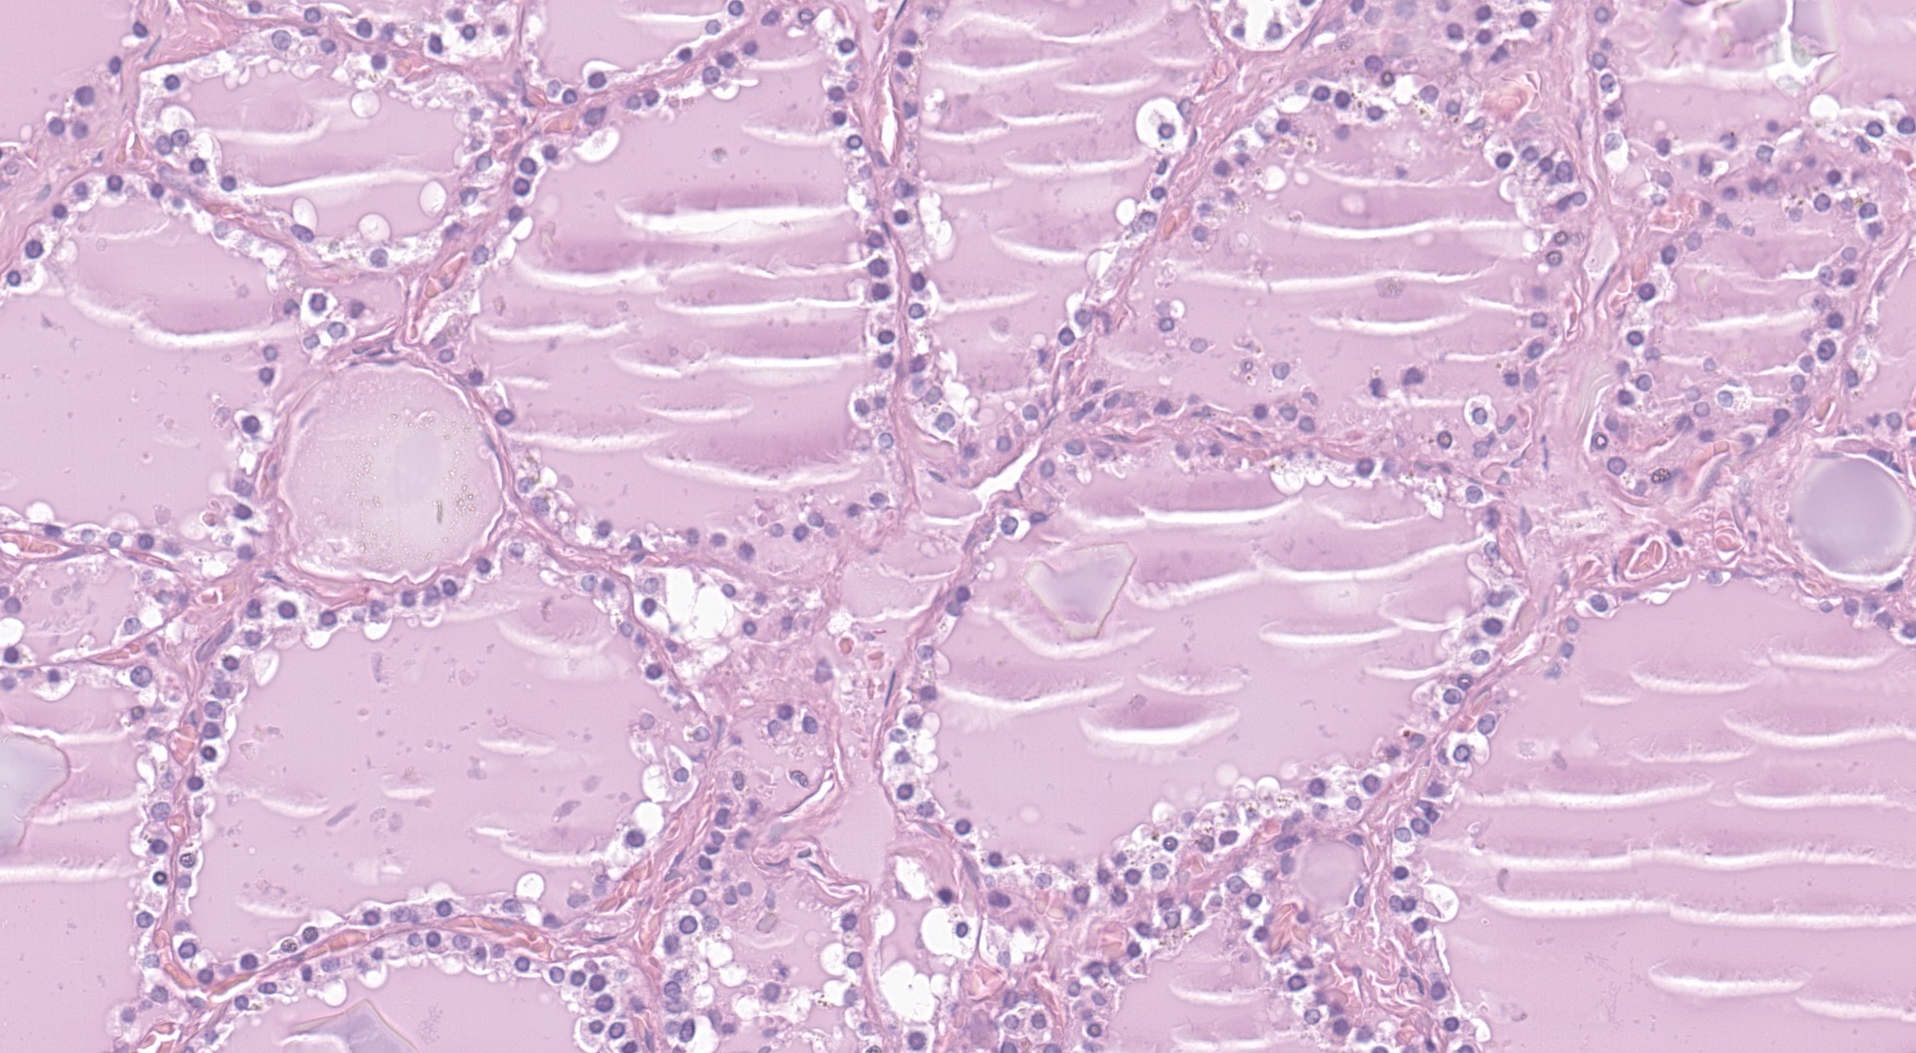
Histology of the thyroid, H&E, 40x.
Features of papillary thyroid carcinoma are not seen.